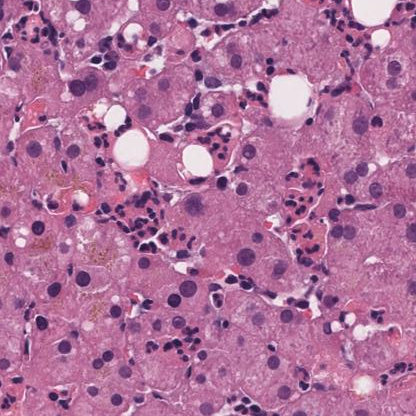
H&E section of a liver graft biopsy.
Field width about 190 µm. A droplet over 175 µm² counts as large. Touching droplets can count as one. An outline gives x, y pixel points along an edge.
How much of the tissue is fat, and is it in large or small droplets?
About 4%.
A mix of large and small droplets: 4 large fat droplets (about 2.6% of the tissue) and about 35 small fat droplets.